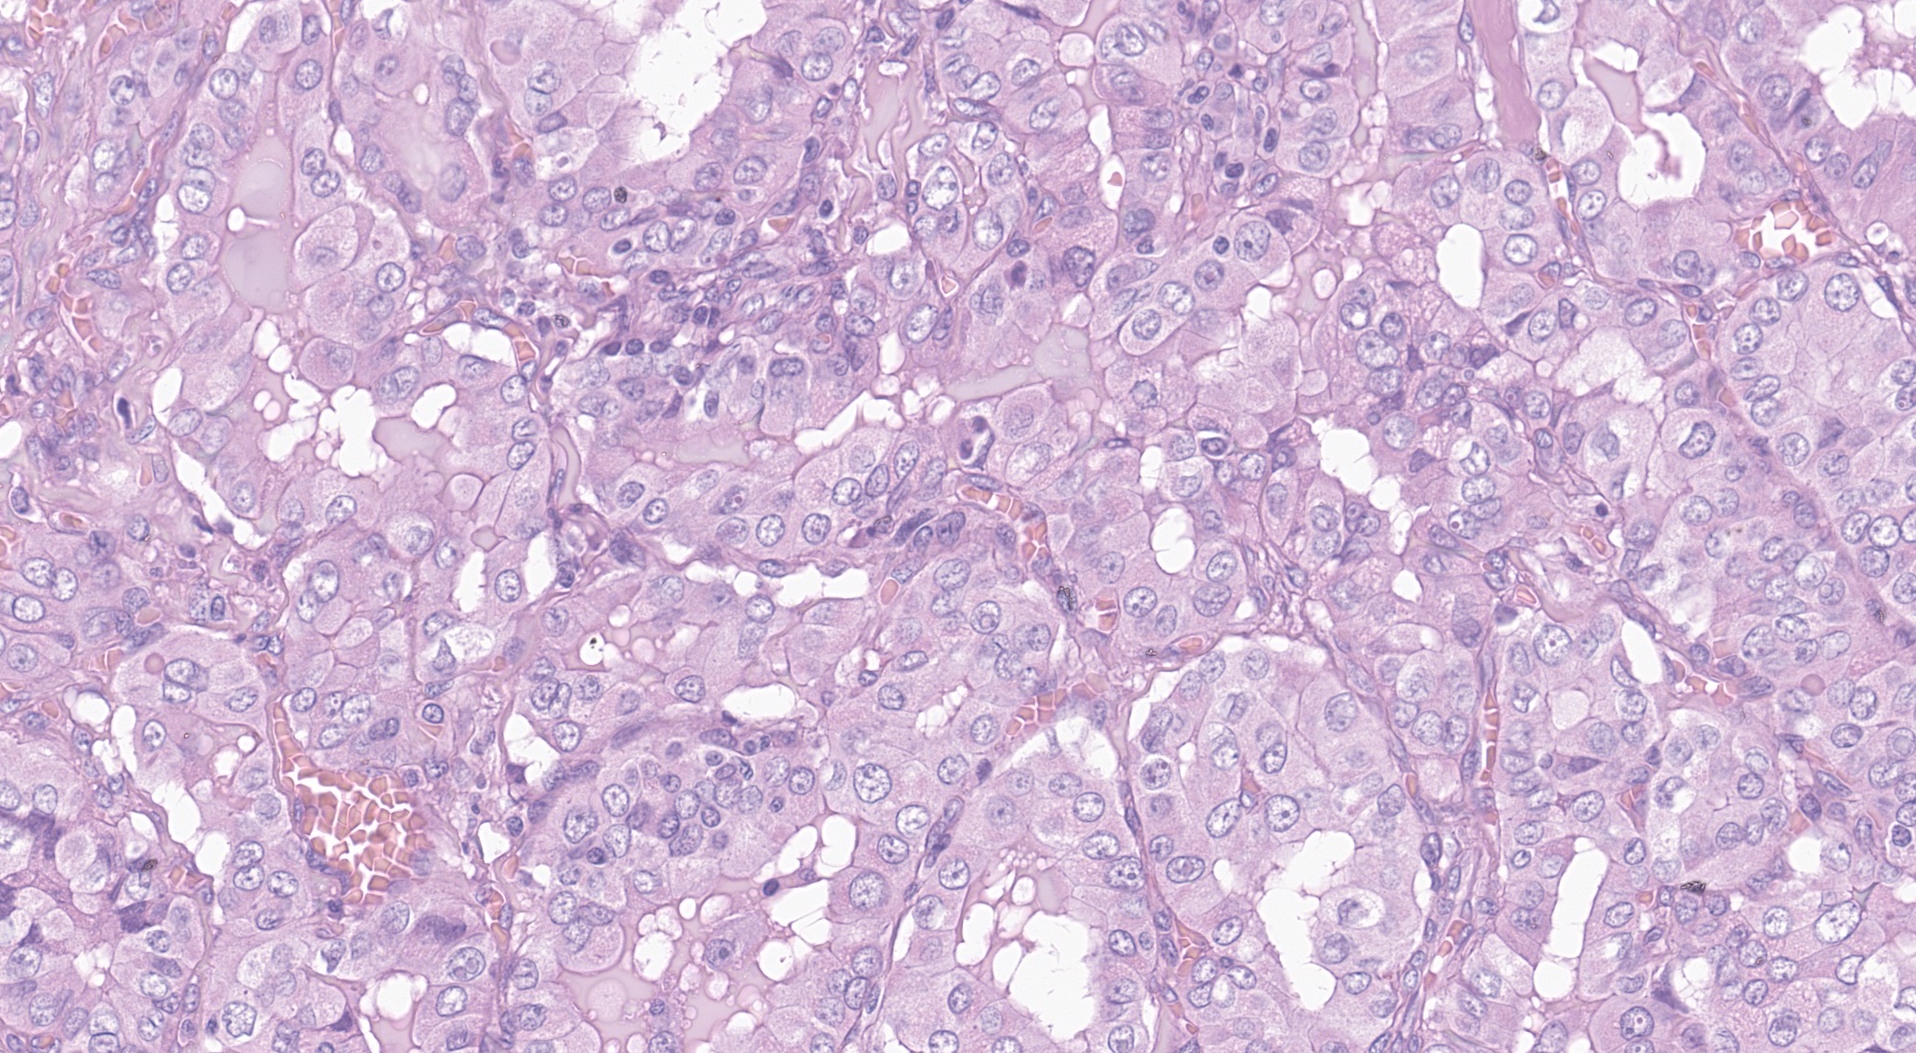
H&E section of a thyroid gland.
The findings are consistent with papillary carcinoma of the thyroid.